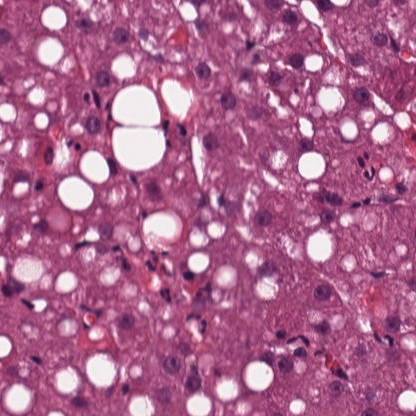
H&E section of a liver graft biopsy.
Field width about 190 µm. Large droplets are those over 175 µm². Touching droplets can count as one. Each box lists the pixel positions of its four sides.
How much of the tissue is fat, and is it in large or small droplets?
About 12%.
Mostly small droplets by area: 4 large droplets (about 3% of the tissue) and about 60 small droplets.
The large droplets:
left=57, top=176, right=90, bottom=209
left=110, top=126, right=165, bottom=168
left=112, top=84, right=158, bottom=123
left=141, top=211, right=175, bottom=240